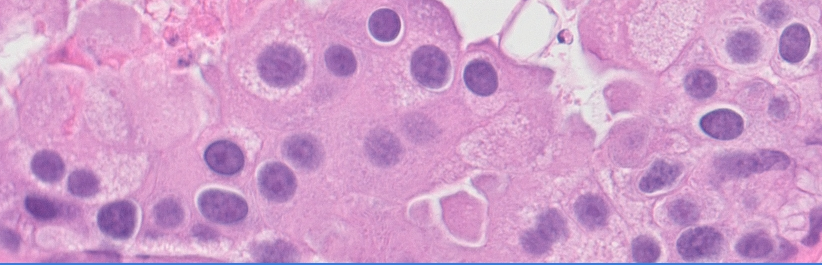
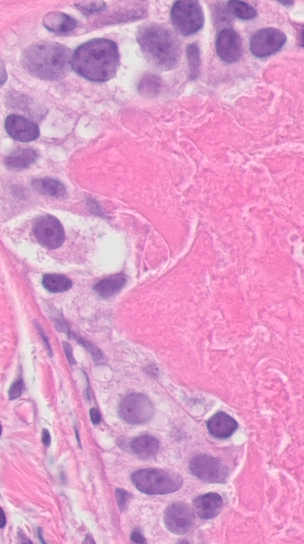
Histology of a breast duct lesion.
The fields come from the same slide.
Ducts shown: ductal carcinoma in situ, intermediate nuclear grade.